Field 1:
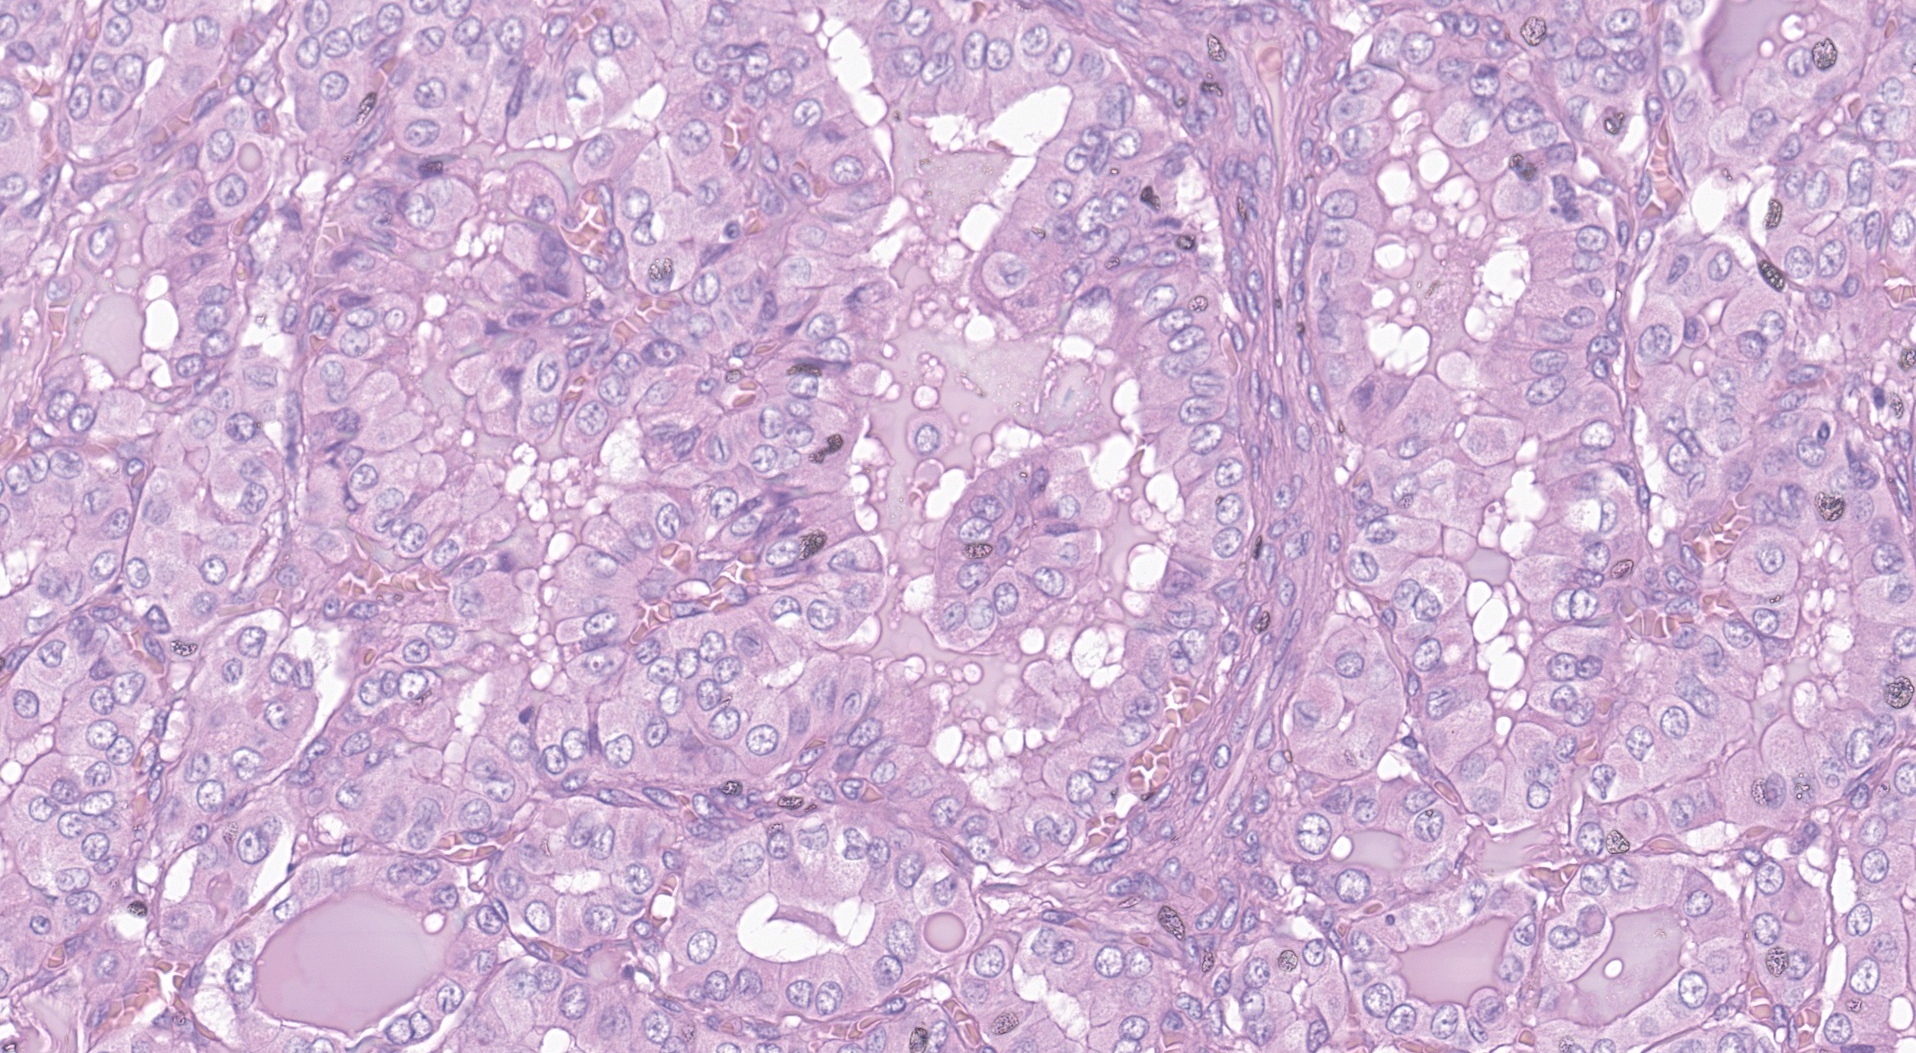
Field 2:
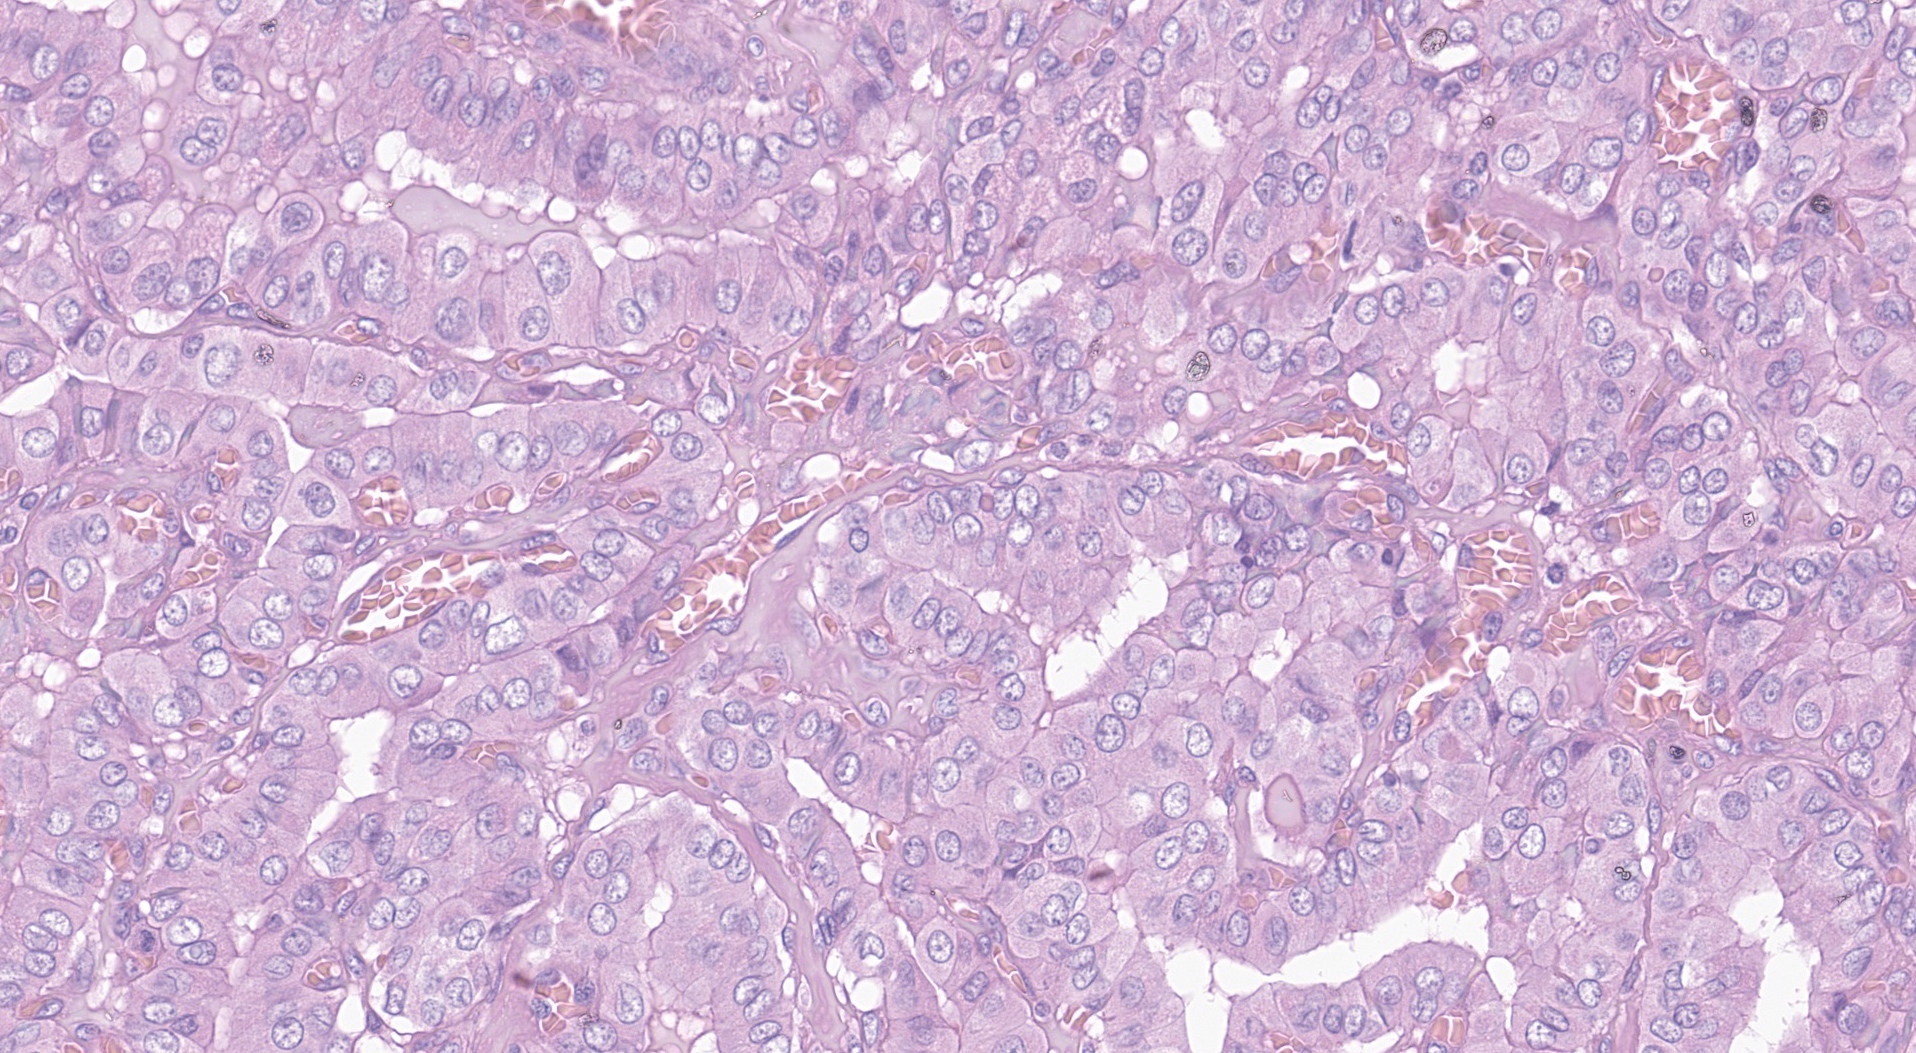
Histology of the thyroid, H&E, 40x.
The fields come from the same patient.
The findings are consistent with papillary carcinoma of the thyroid.